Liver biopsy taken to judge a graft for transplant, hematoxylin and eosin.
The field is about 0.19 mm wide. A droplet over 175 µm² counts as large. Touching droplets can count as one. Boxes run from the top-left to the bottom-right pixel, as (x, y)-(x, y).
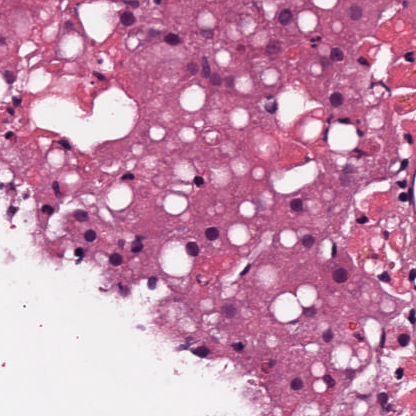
Fat droplets take up about 8% of the tissue in this field, mostly small droplets by area: 2 large fat droplets (about 1.4% of the tissue) and about 50 small fat droplets.
The large fat droplets:
(79, 3)-(112, 38)
(270, 285)-(316, 319)